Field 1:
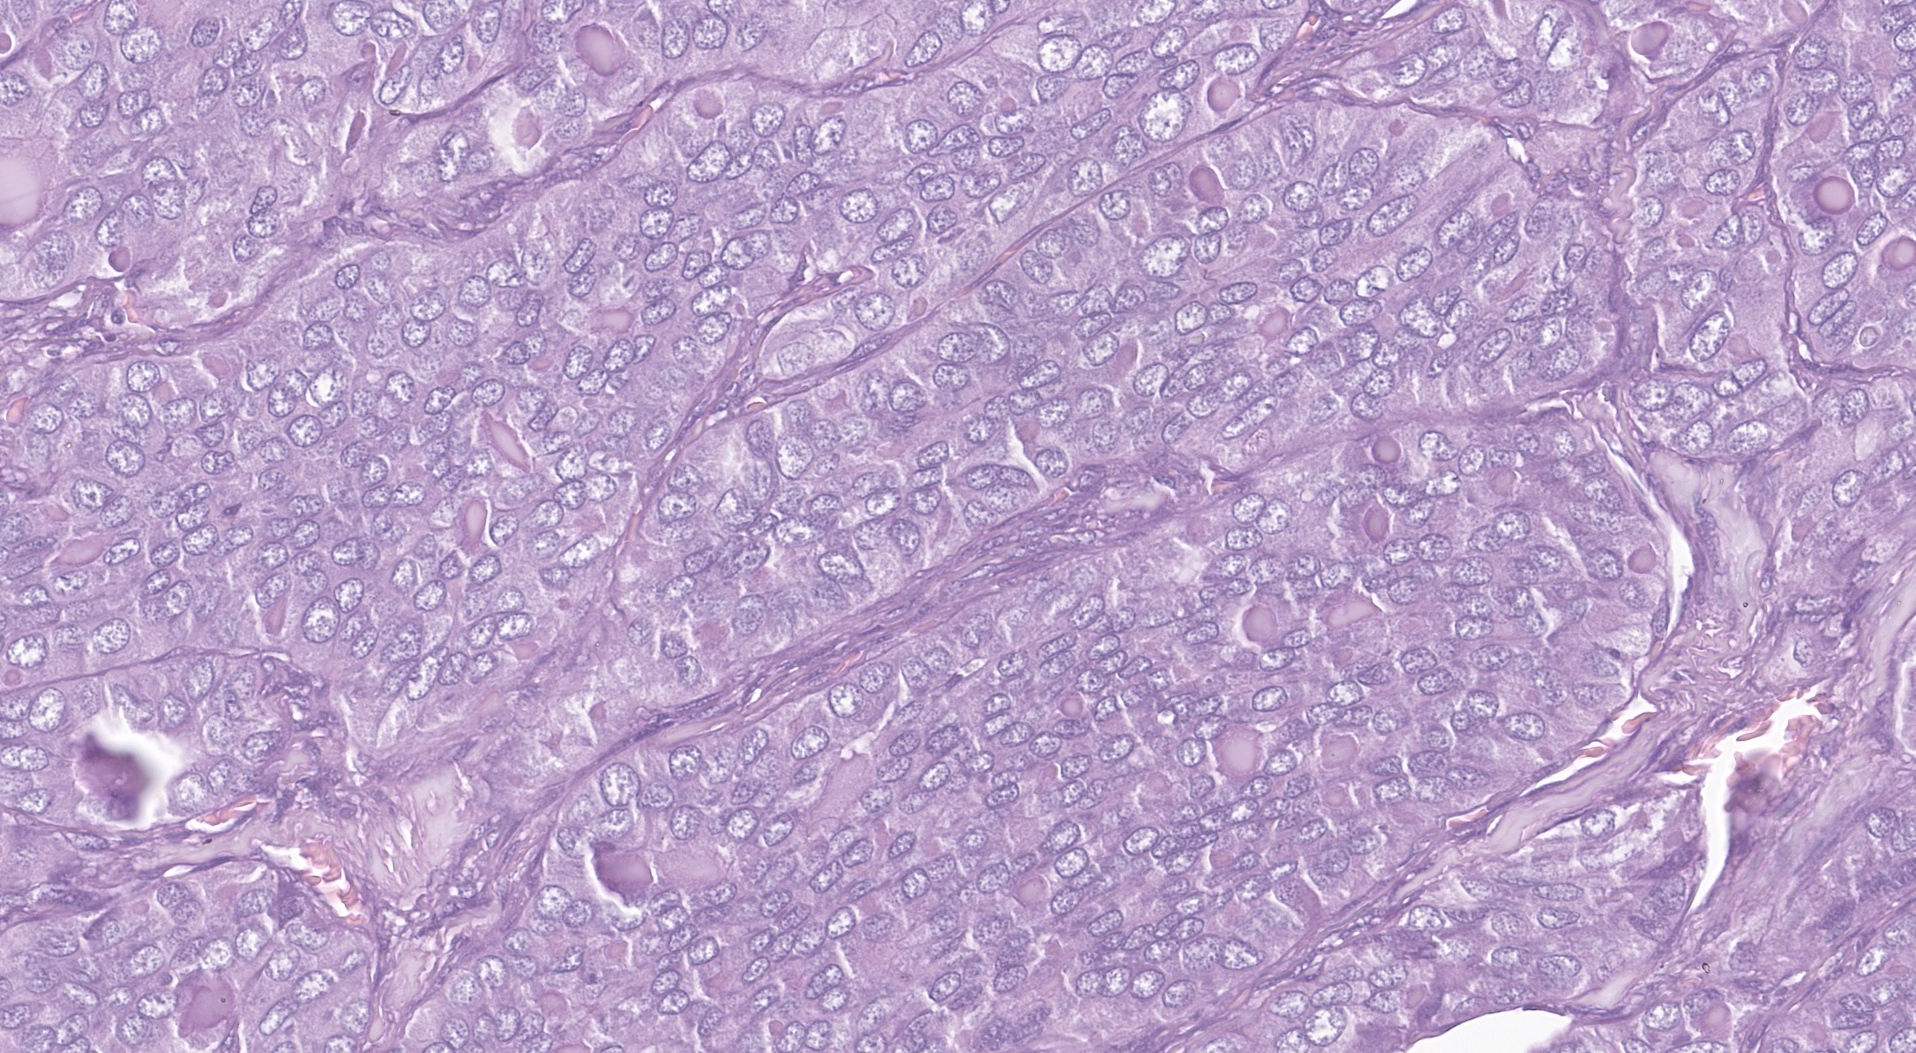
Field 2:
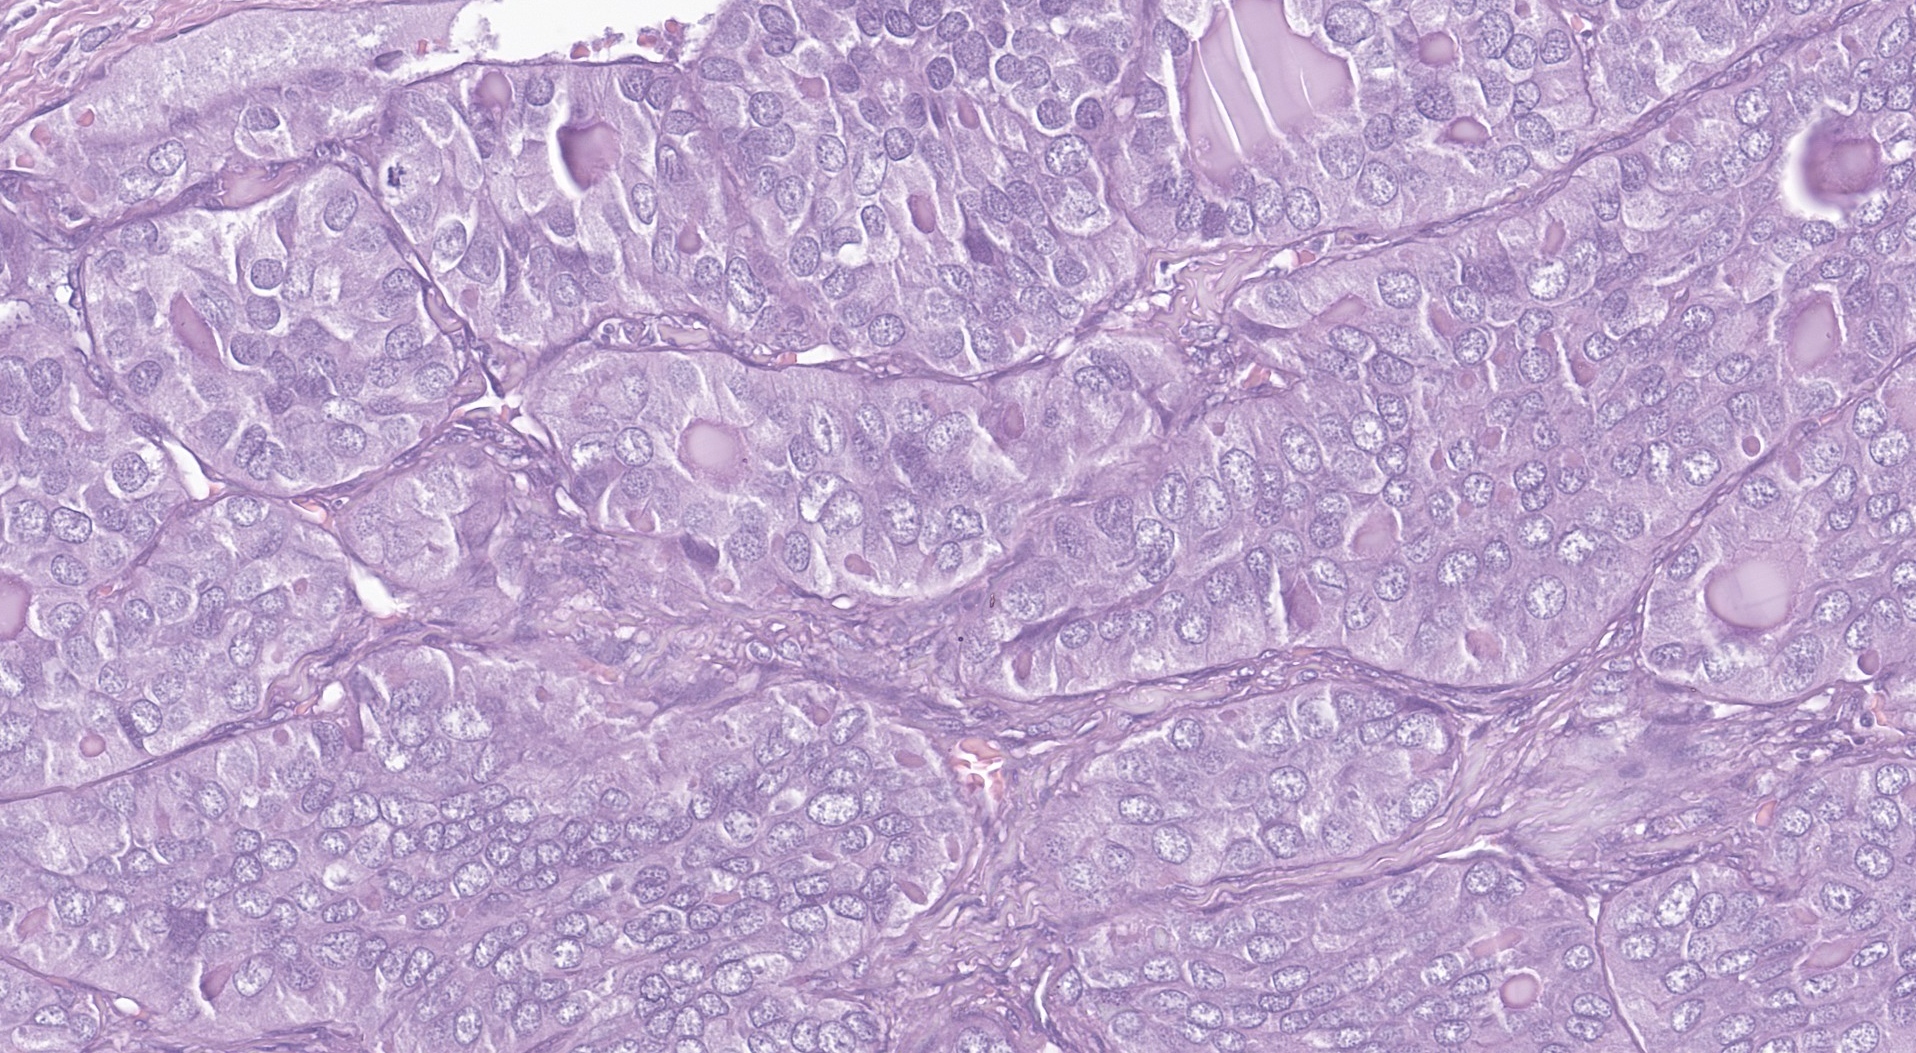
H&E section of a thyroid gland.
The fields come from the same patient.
Field 1: features of papillary thyroid carcinoma (PTC).
Field 2: features of papillary thyroid carcinoma (PTC).